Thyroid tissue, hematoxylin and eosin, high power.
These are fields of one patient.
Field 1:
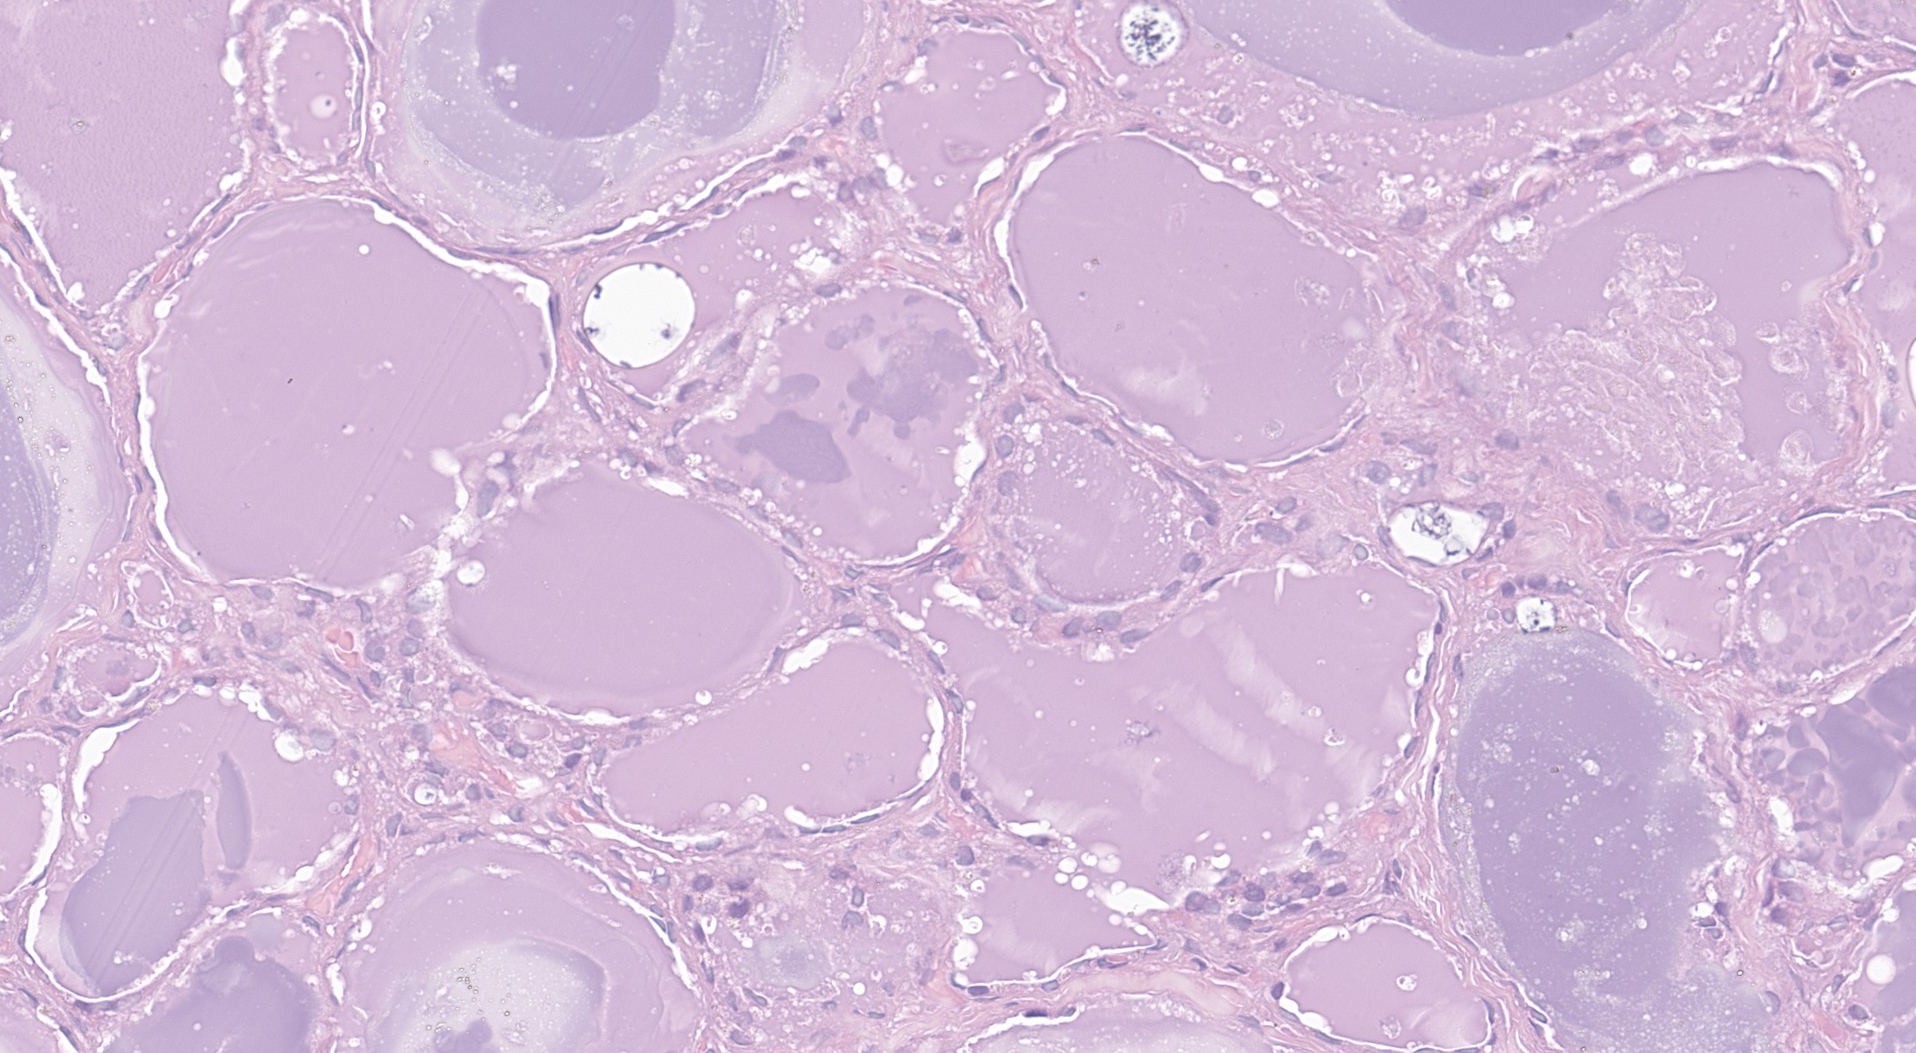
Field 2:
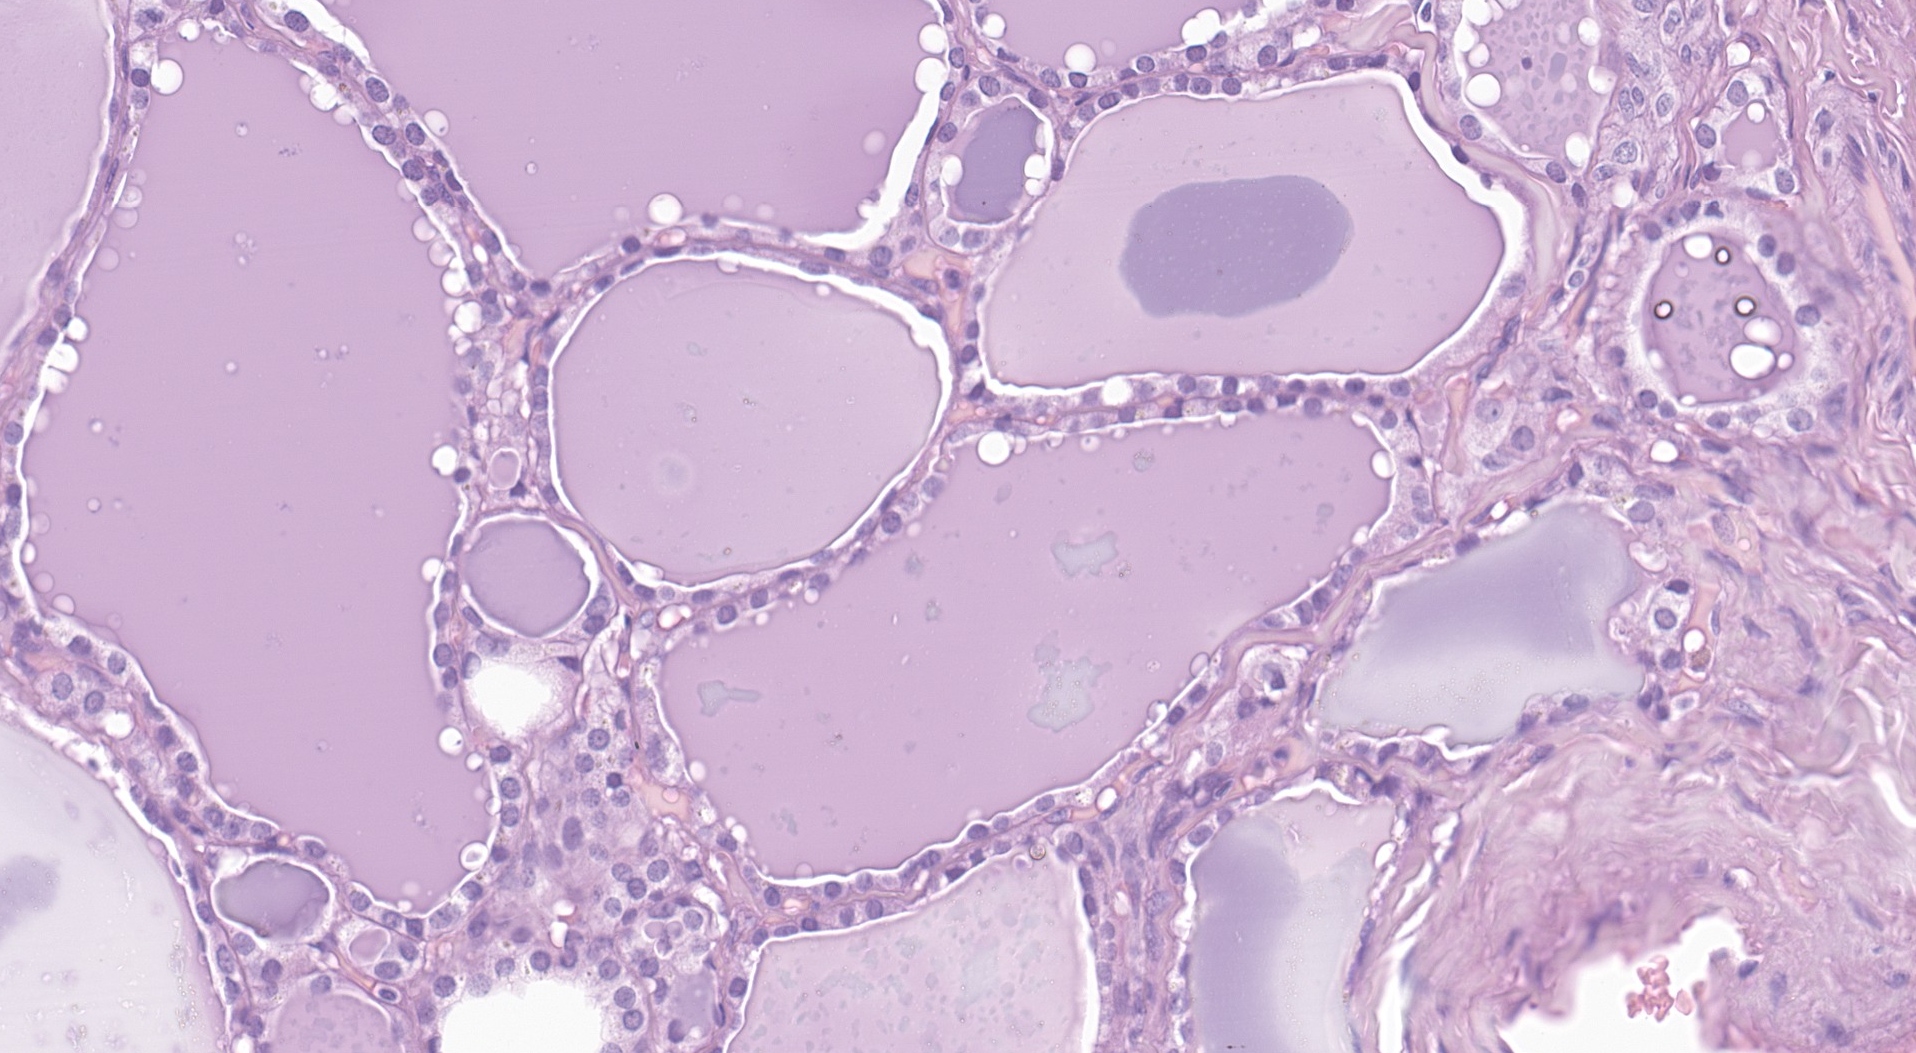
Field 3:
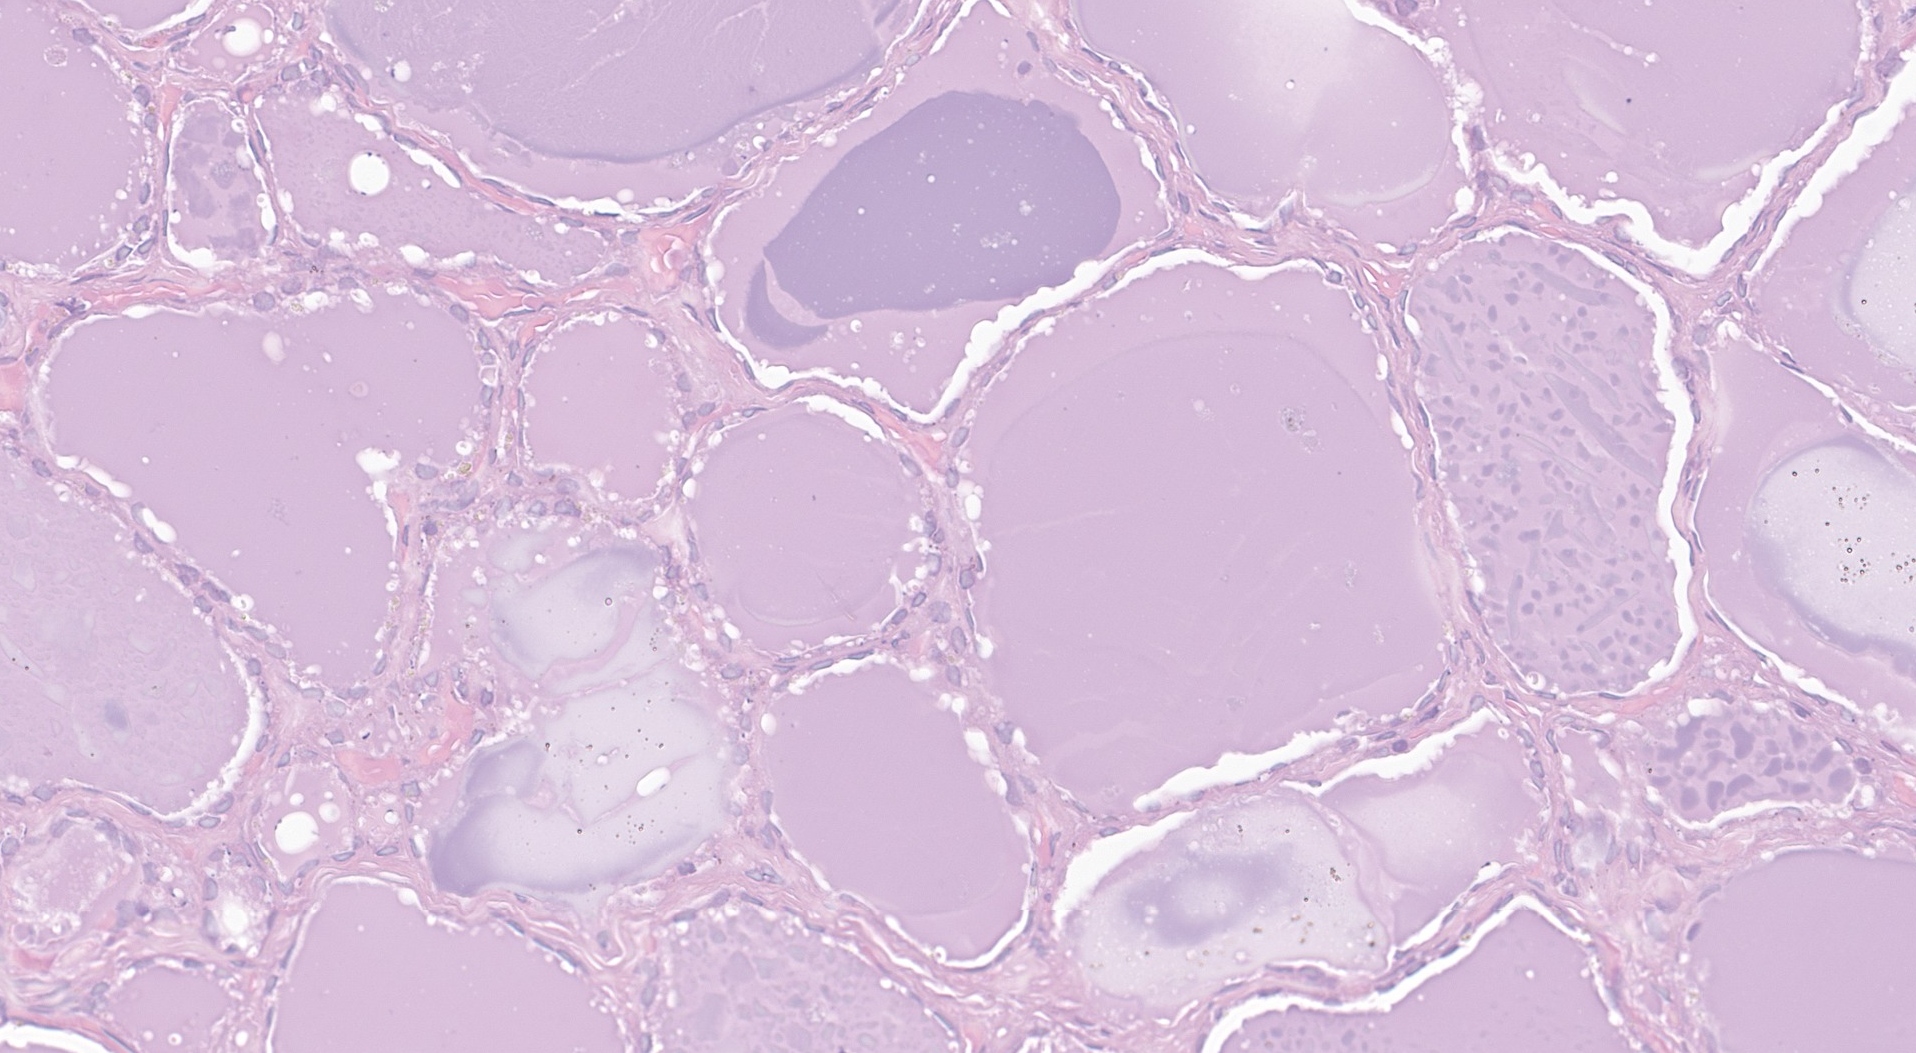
Field 1: no sign of papillary carcinoma.
Field 2: no sign of papillary carcinoma.
Field 3: no sign of papillary carcinoma.